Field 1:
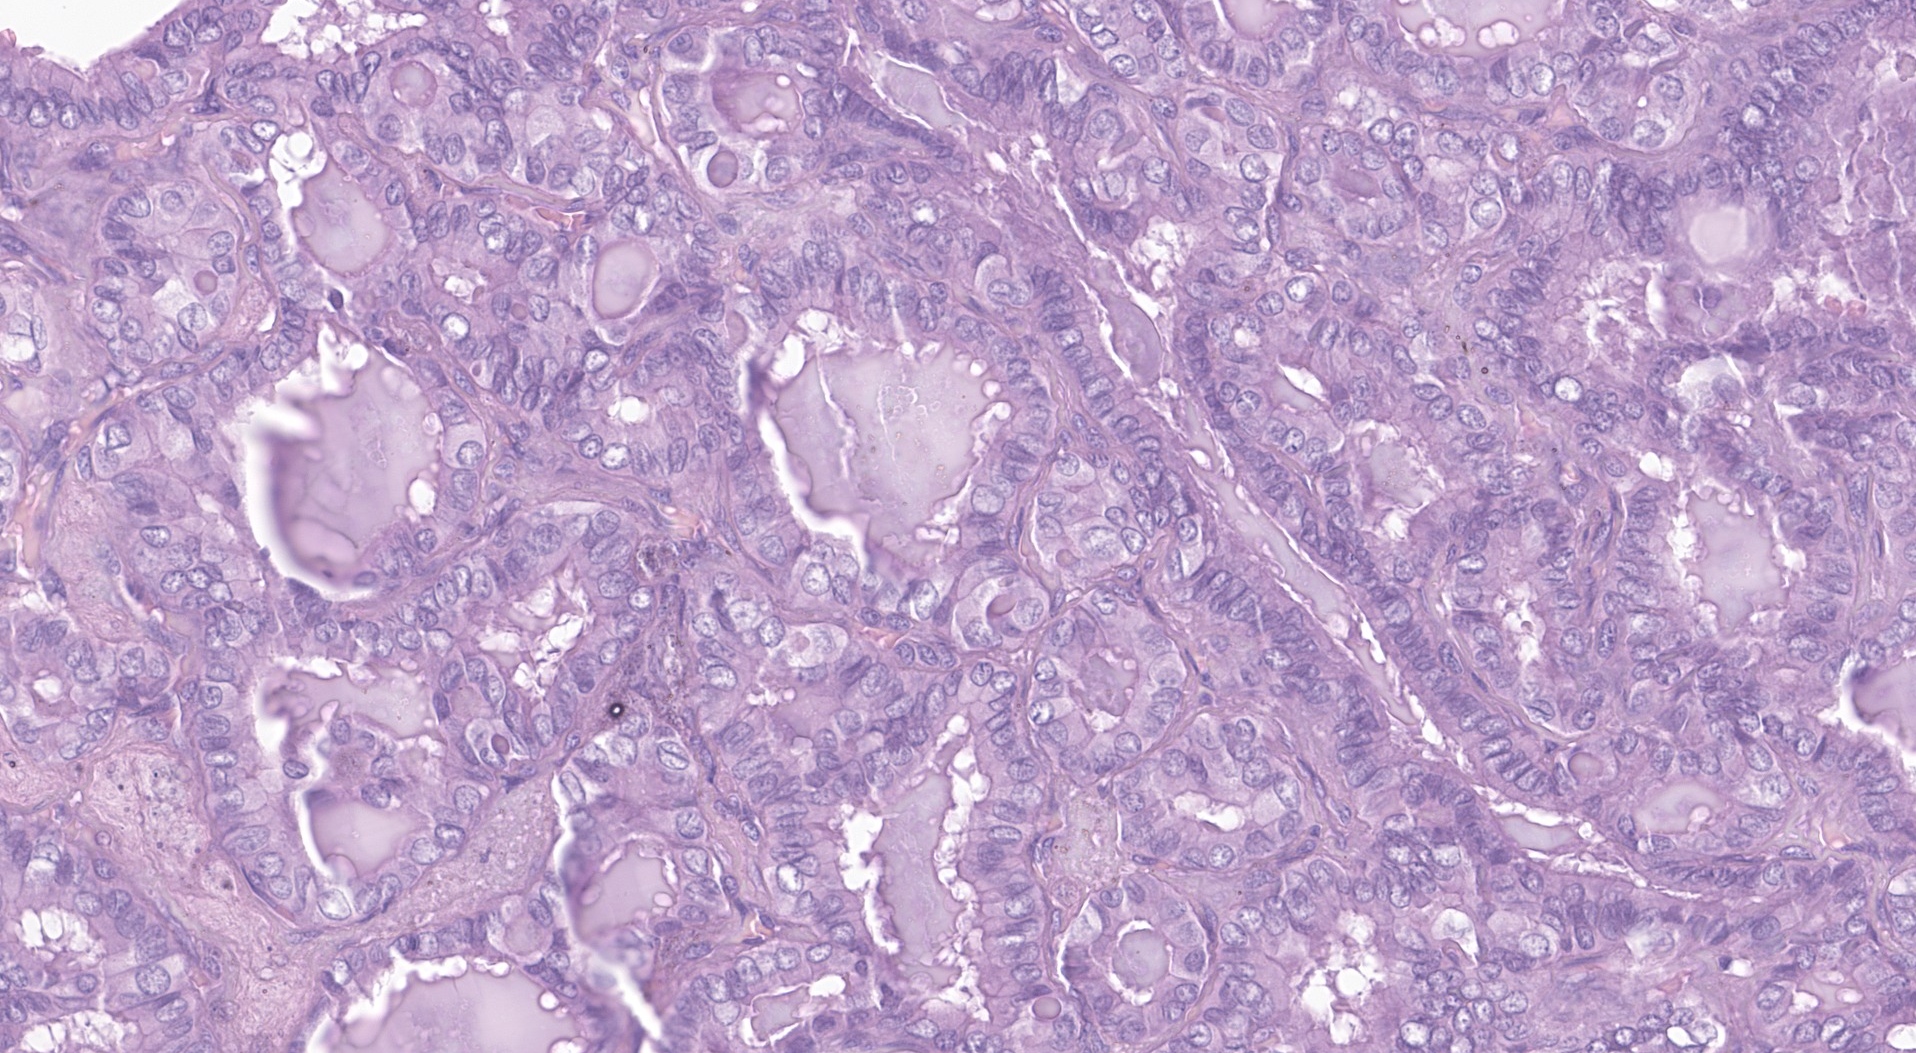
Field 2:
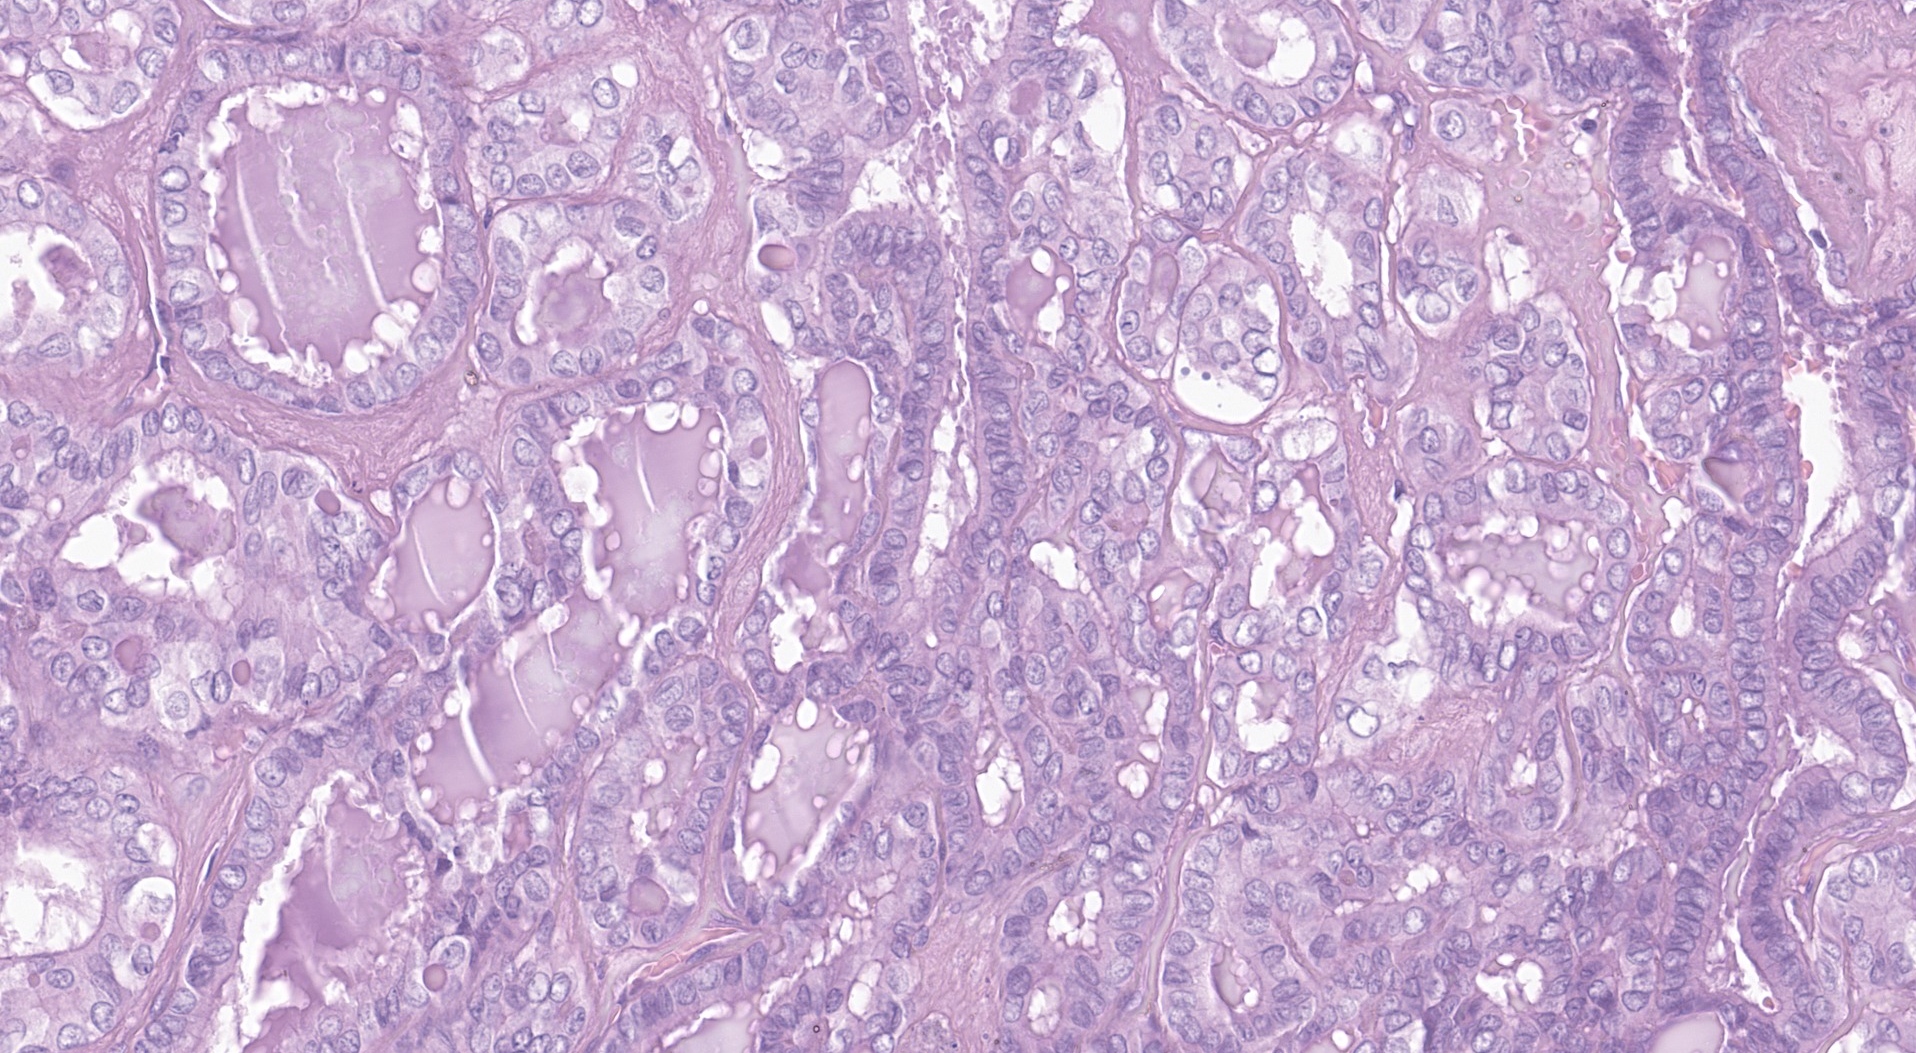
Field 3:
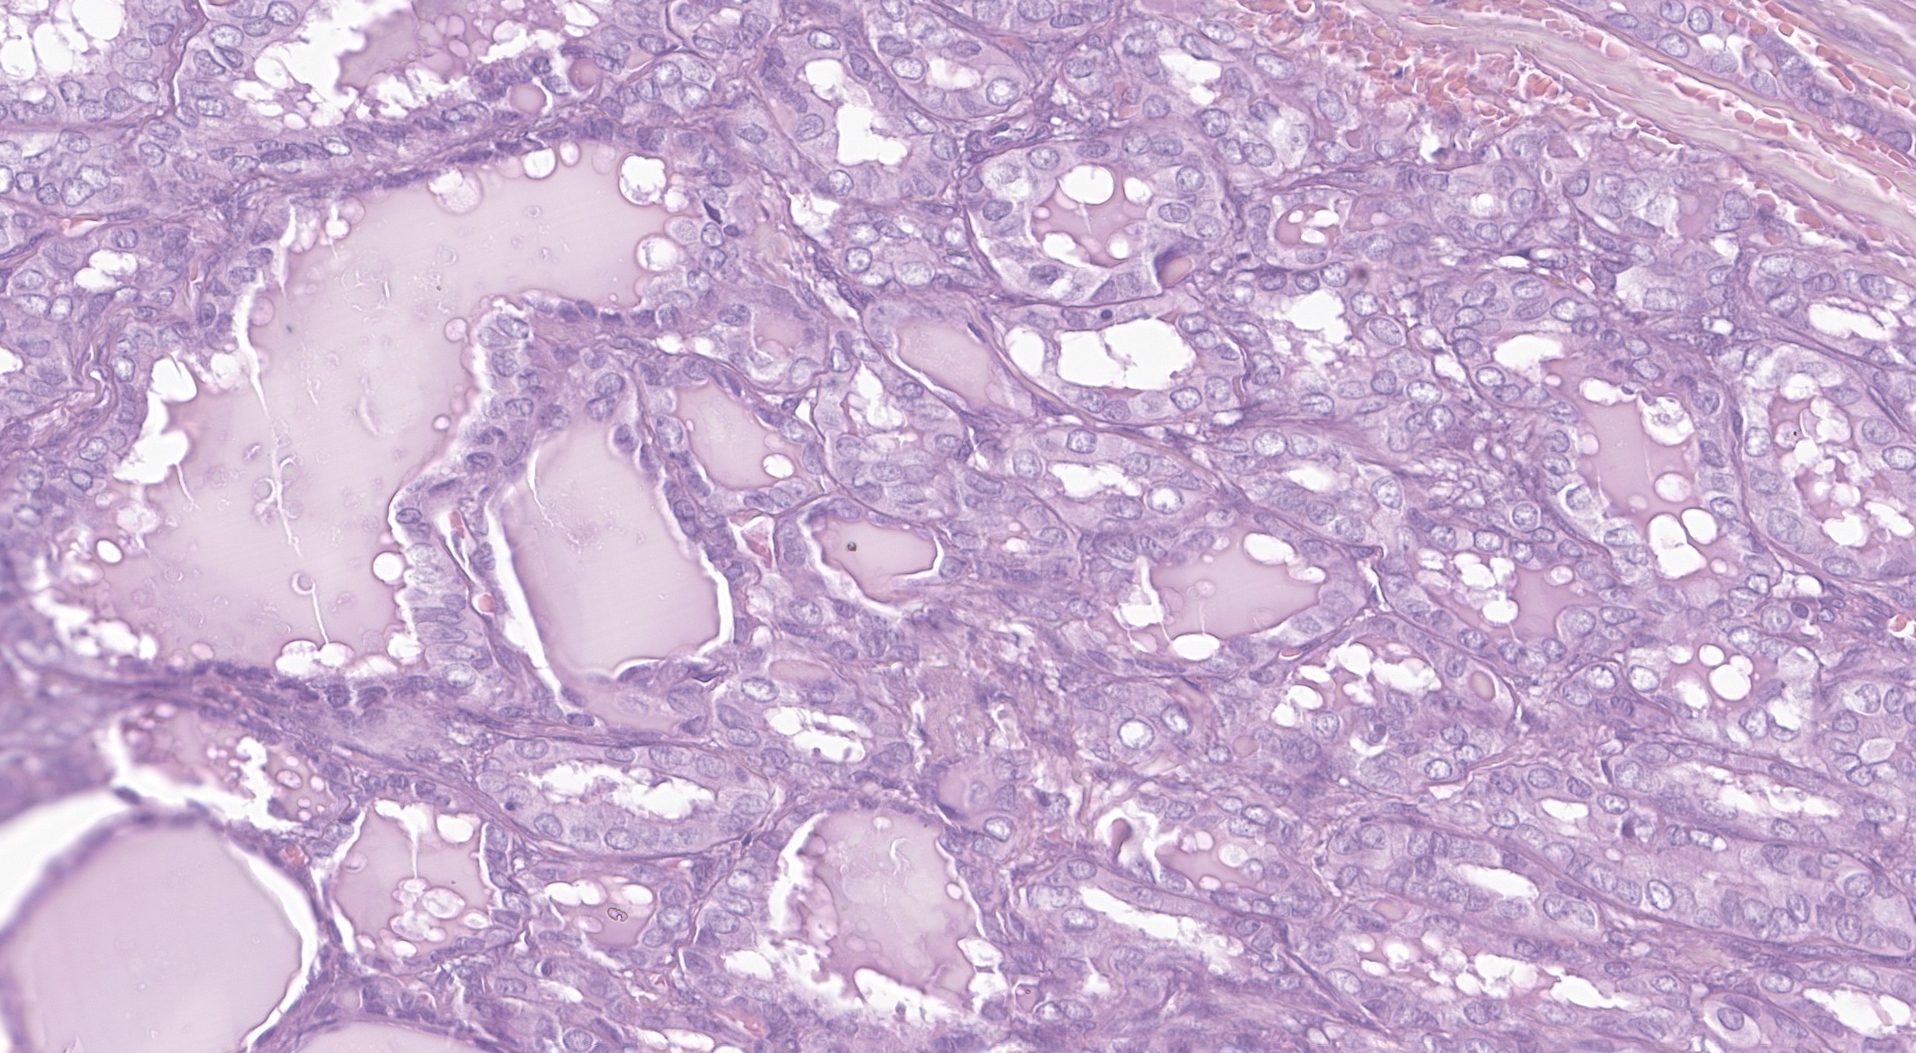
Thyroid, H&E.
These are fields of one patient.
Findings: features of papillary thyroid carcinoma.